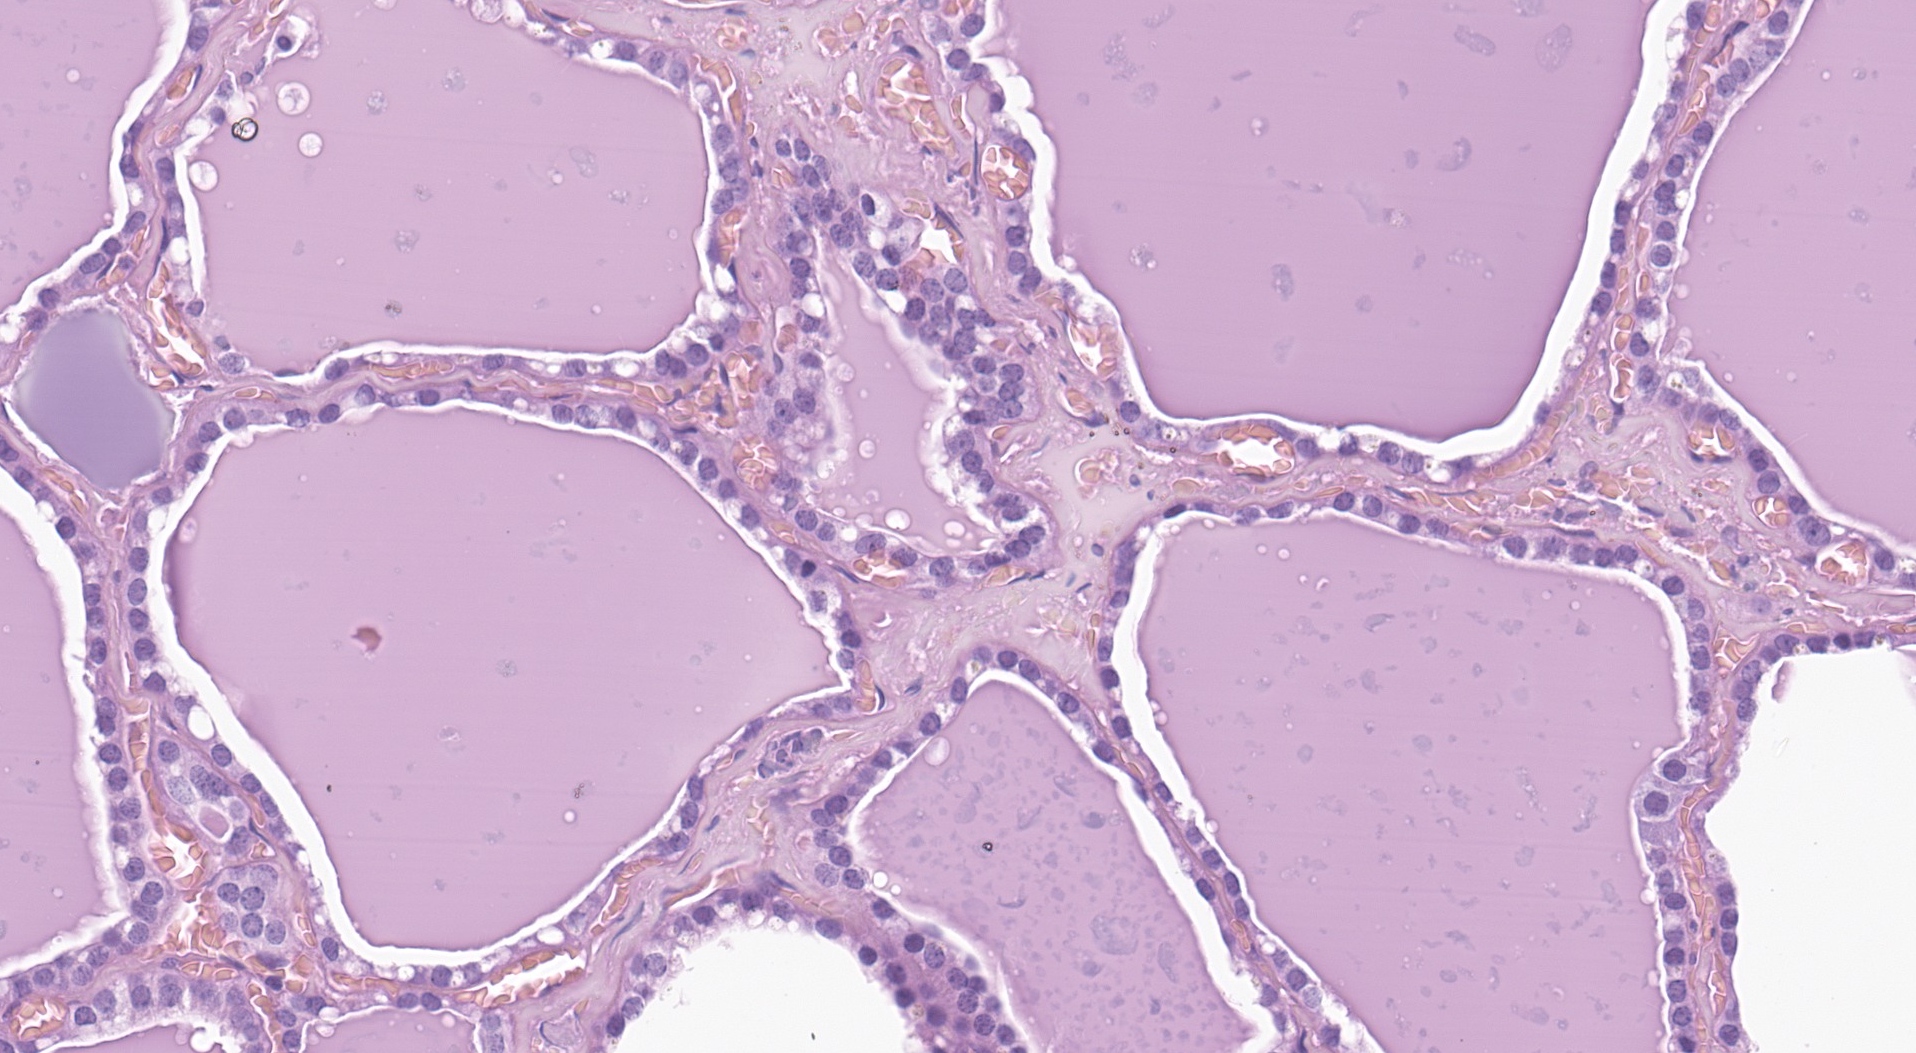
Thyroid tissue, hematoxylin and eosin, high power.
Findings: no sign of papillary carcinoma.